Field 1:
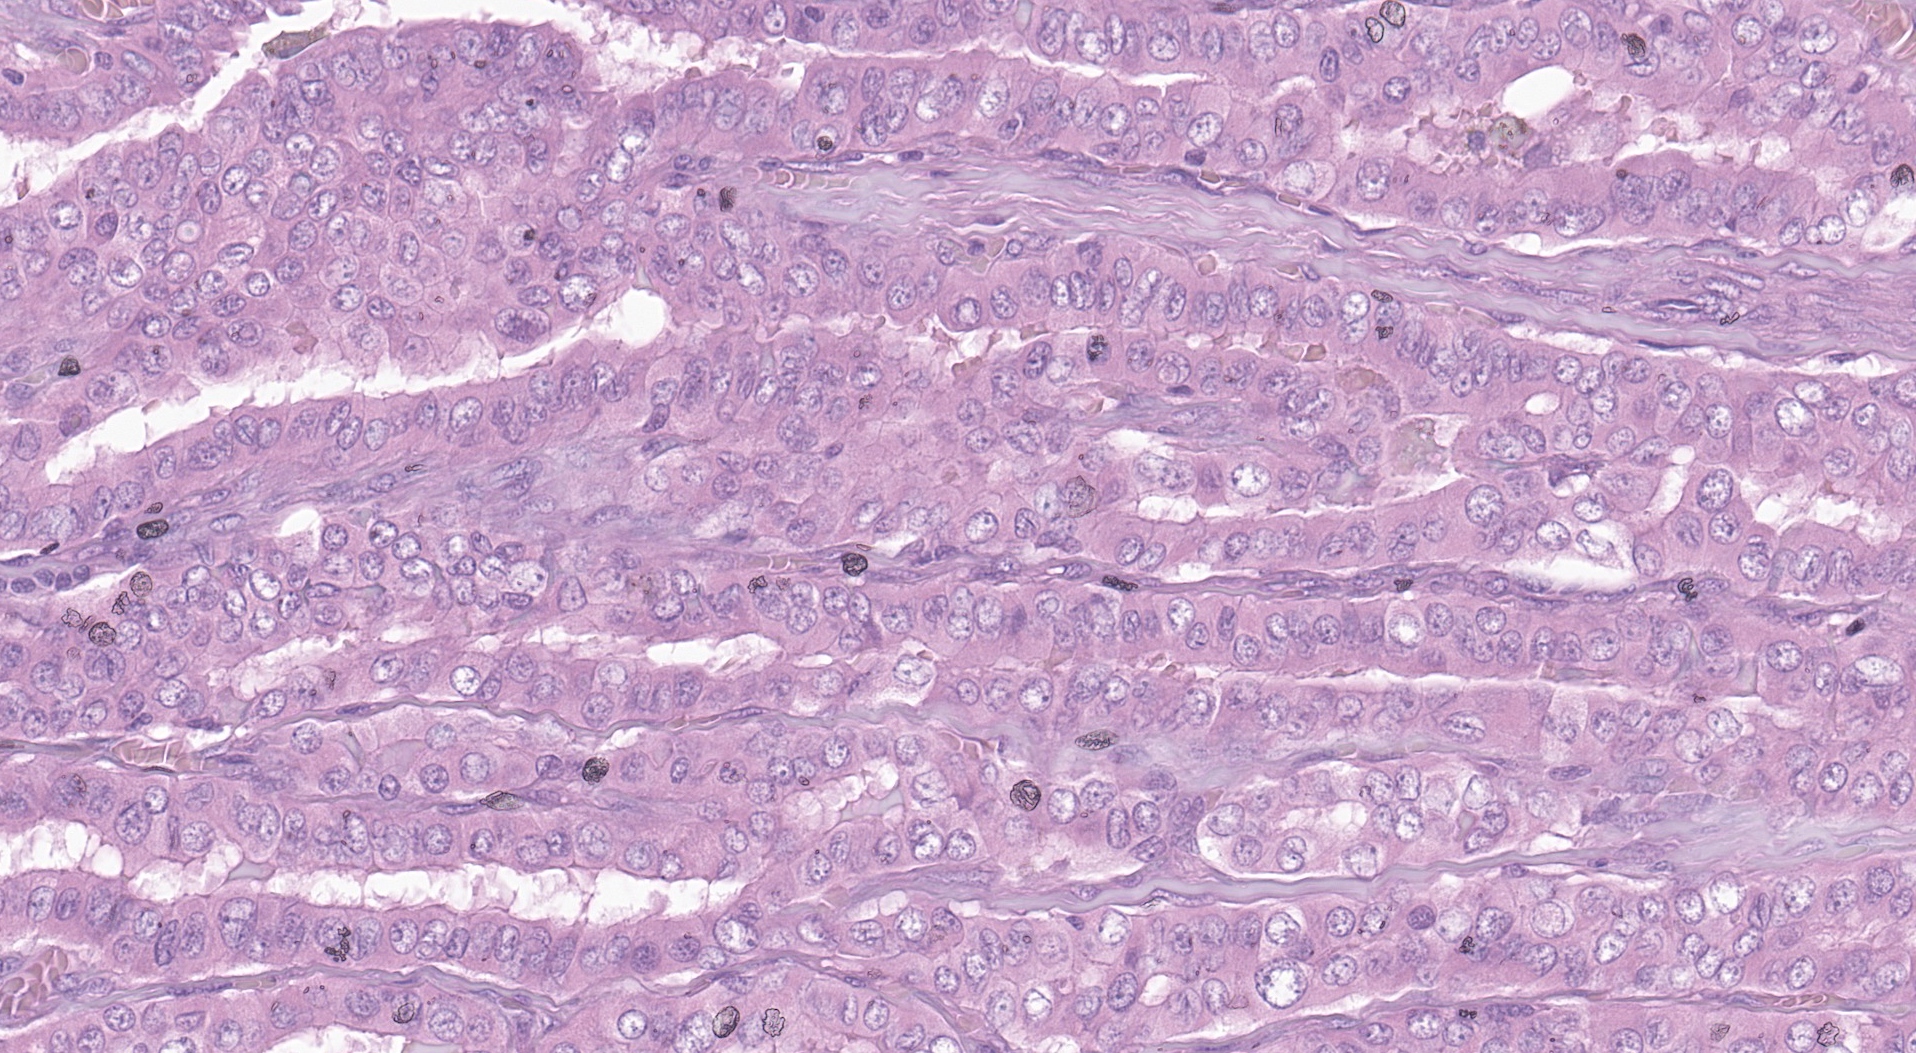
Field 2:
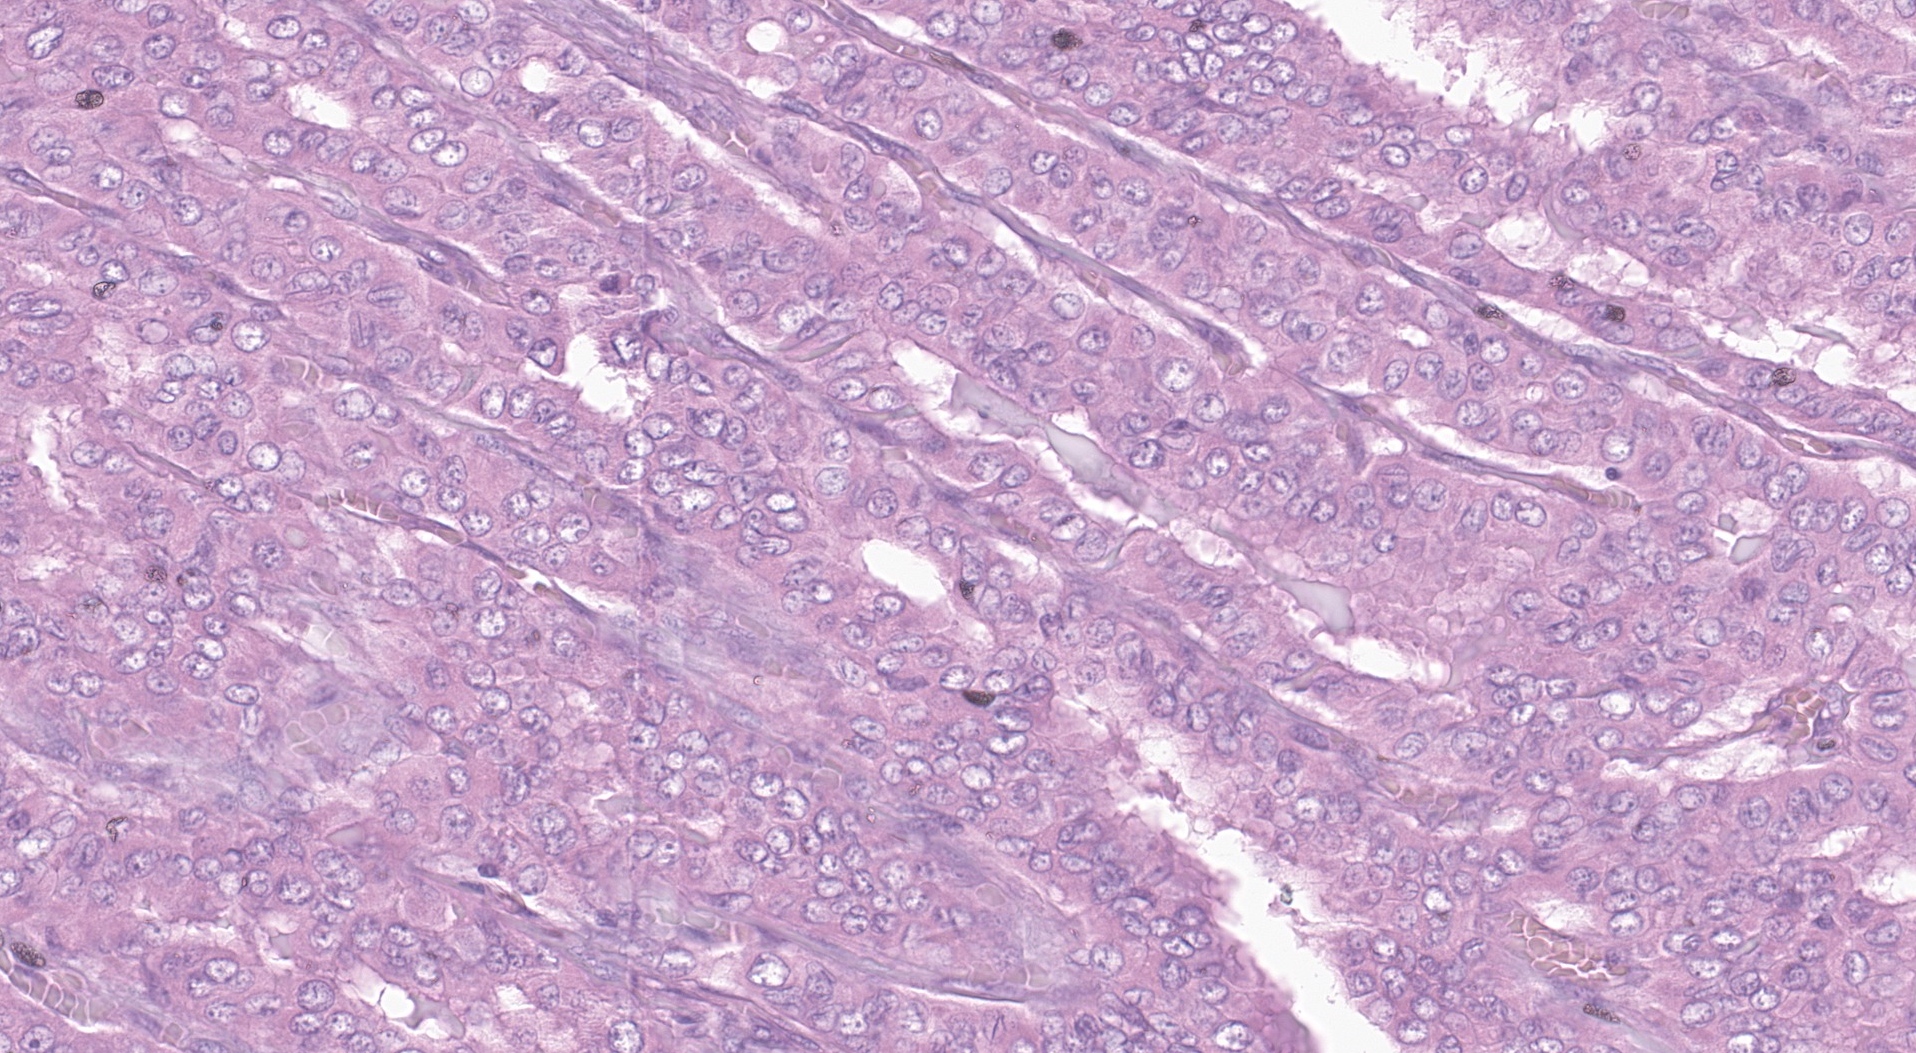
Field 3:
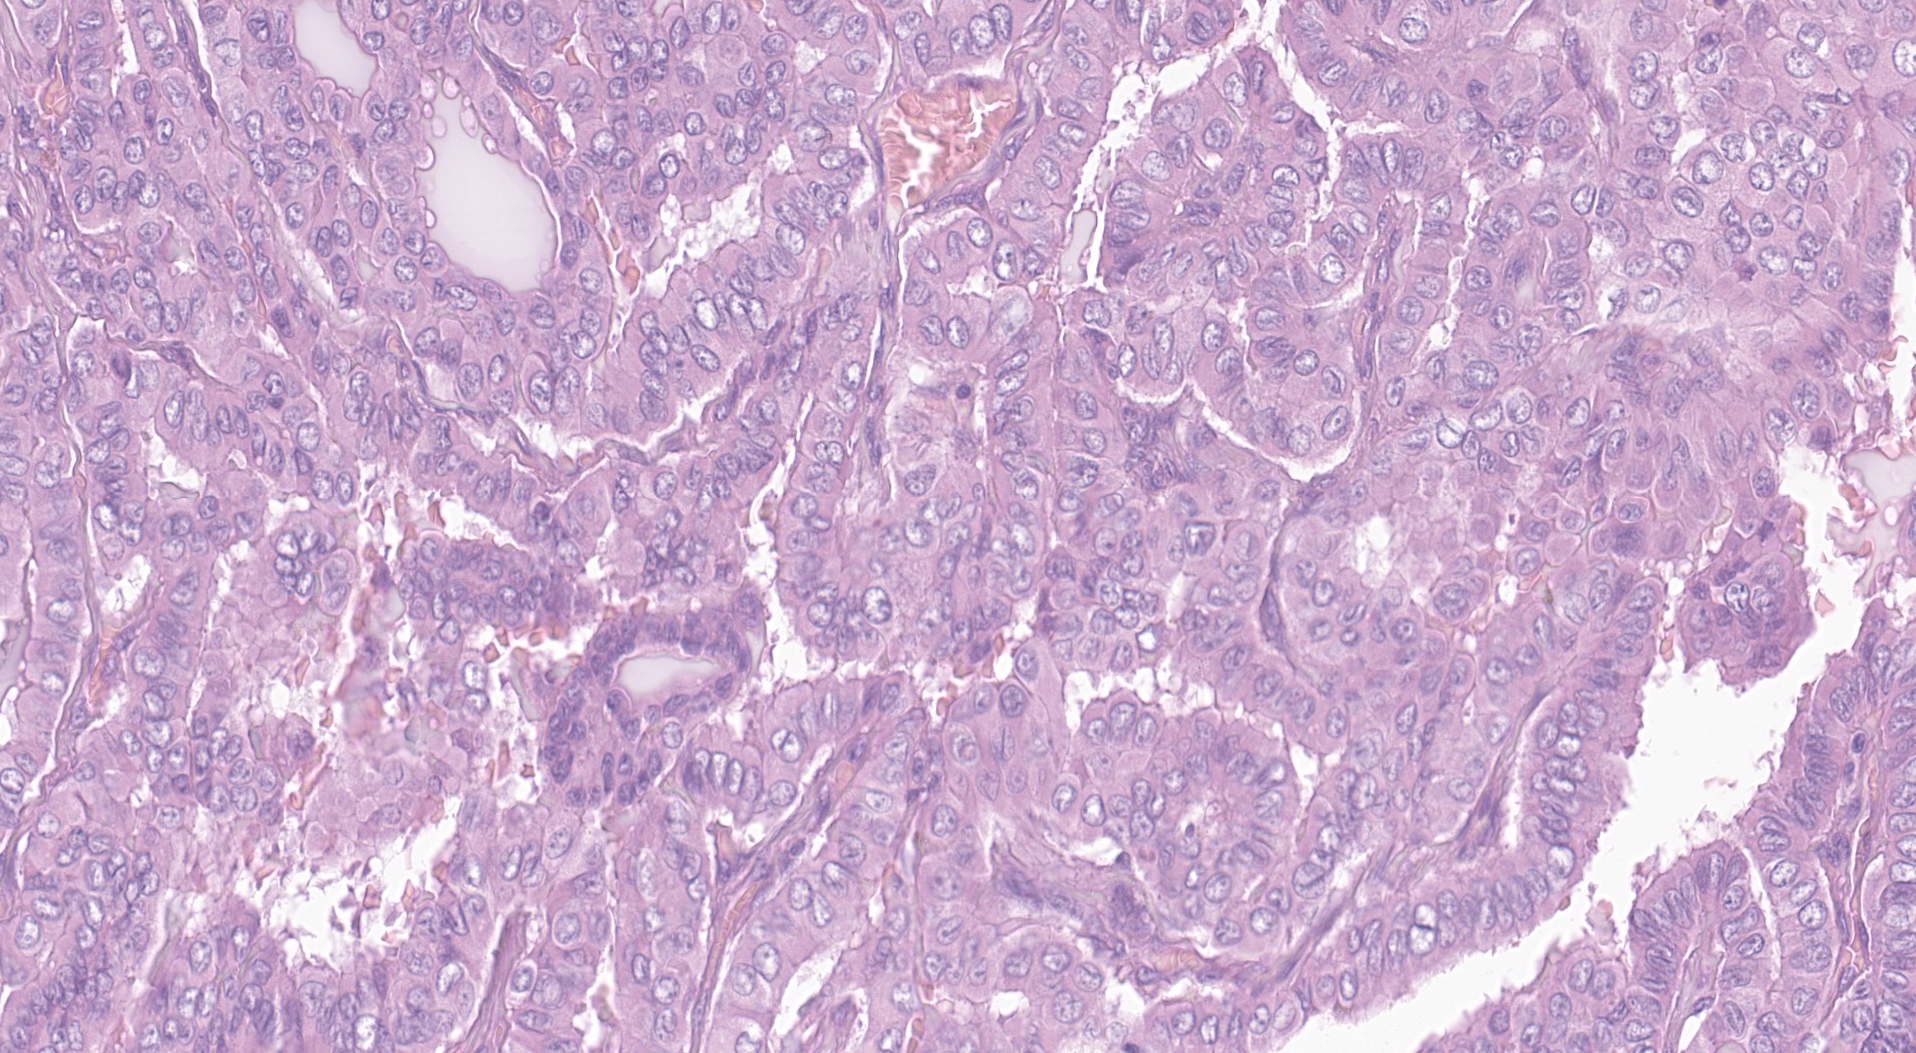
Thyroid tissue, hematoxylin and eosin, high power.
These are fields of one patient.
Field 1: features of papillary thyroid carcinoma (PTC).
Field 2: features of papillary thyroid carcinoma (PTC).
Field 3: features of papillary thyroid carcinoma (PTC).